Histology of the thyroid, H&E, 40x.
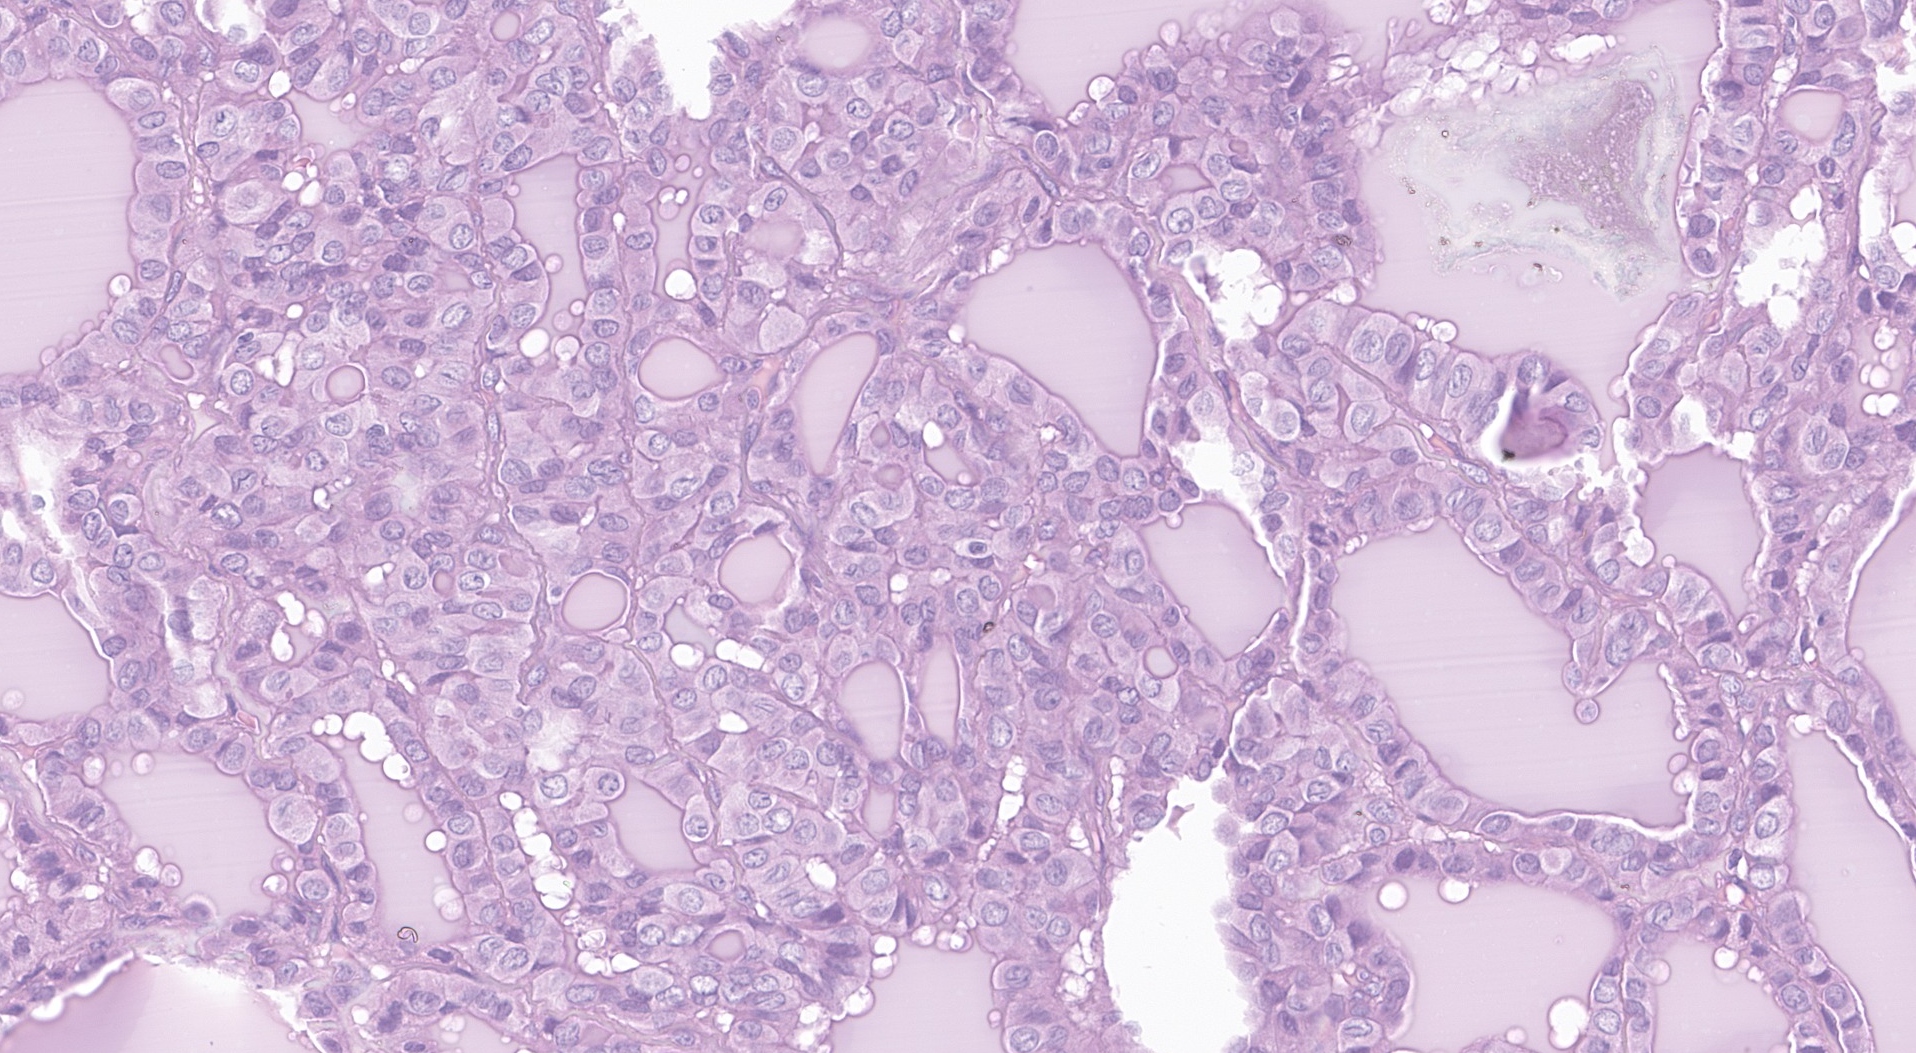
Findings: features of papillary thyroid carcinoma (PTC).